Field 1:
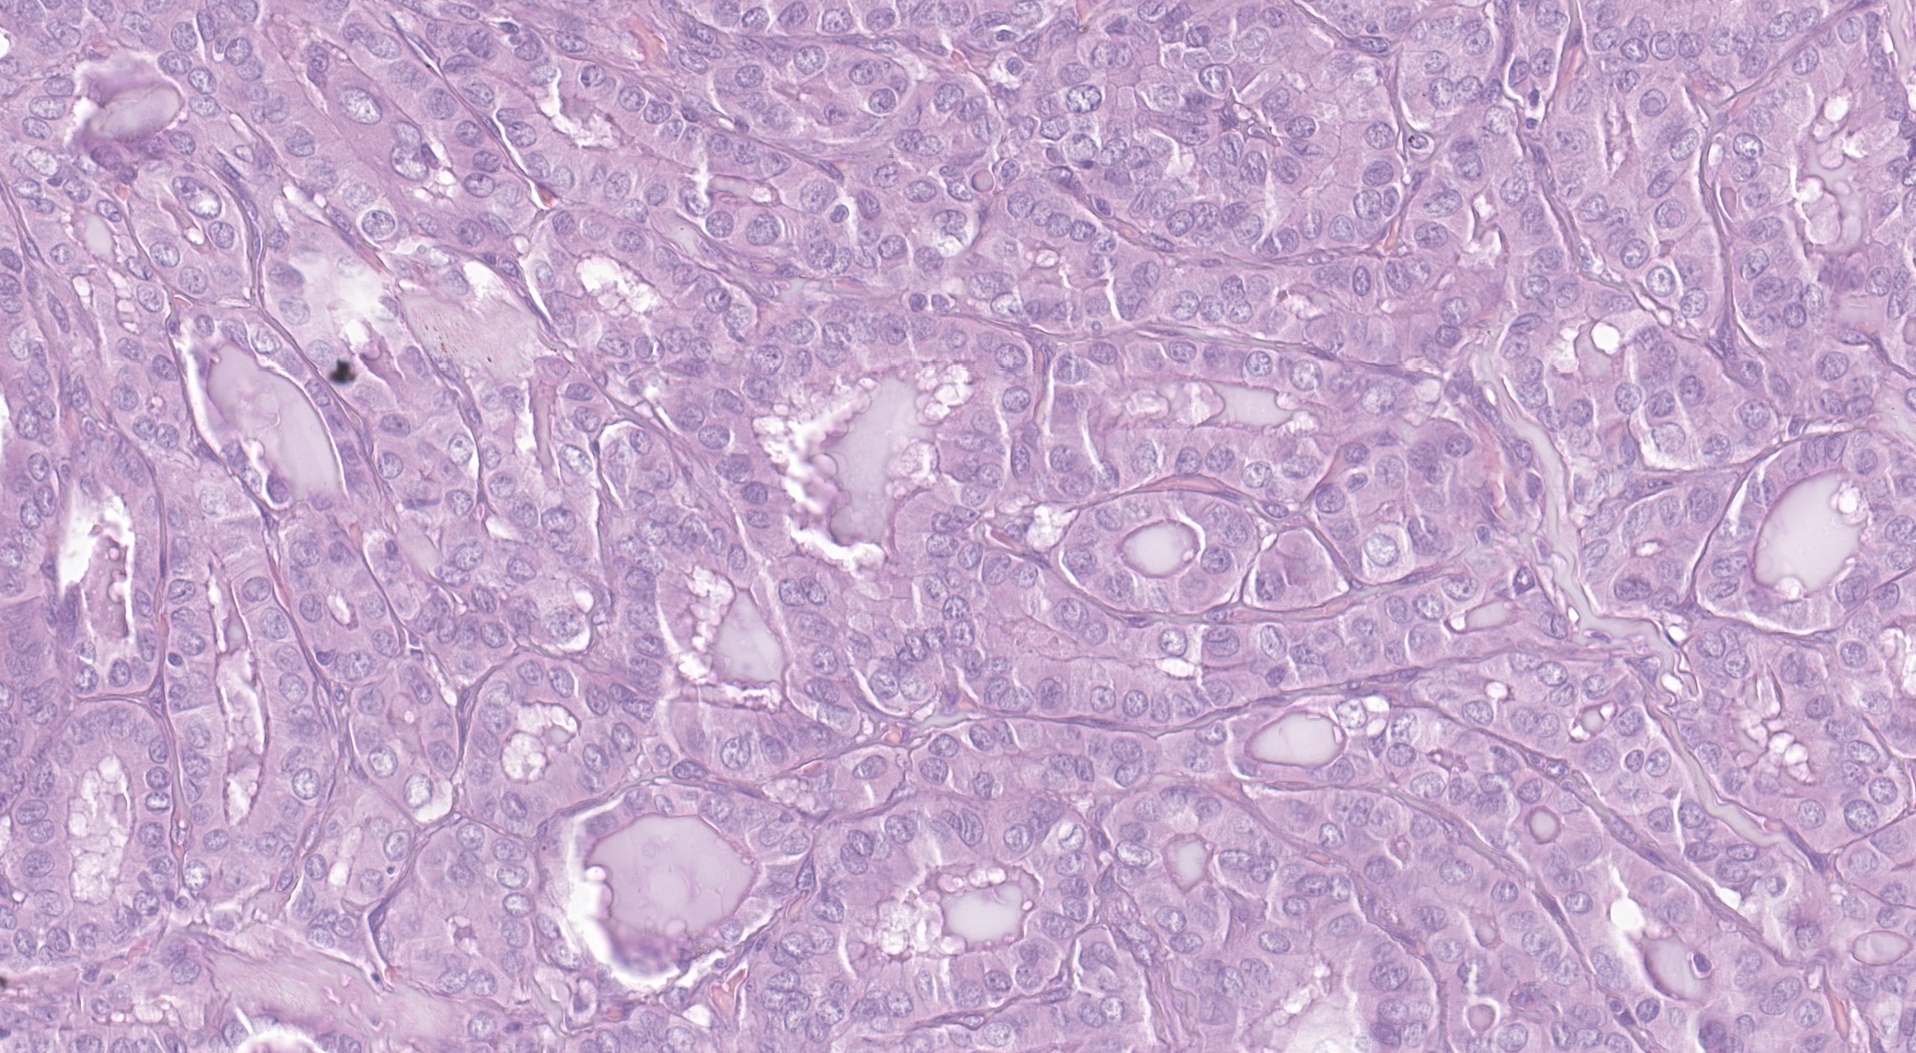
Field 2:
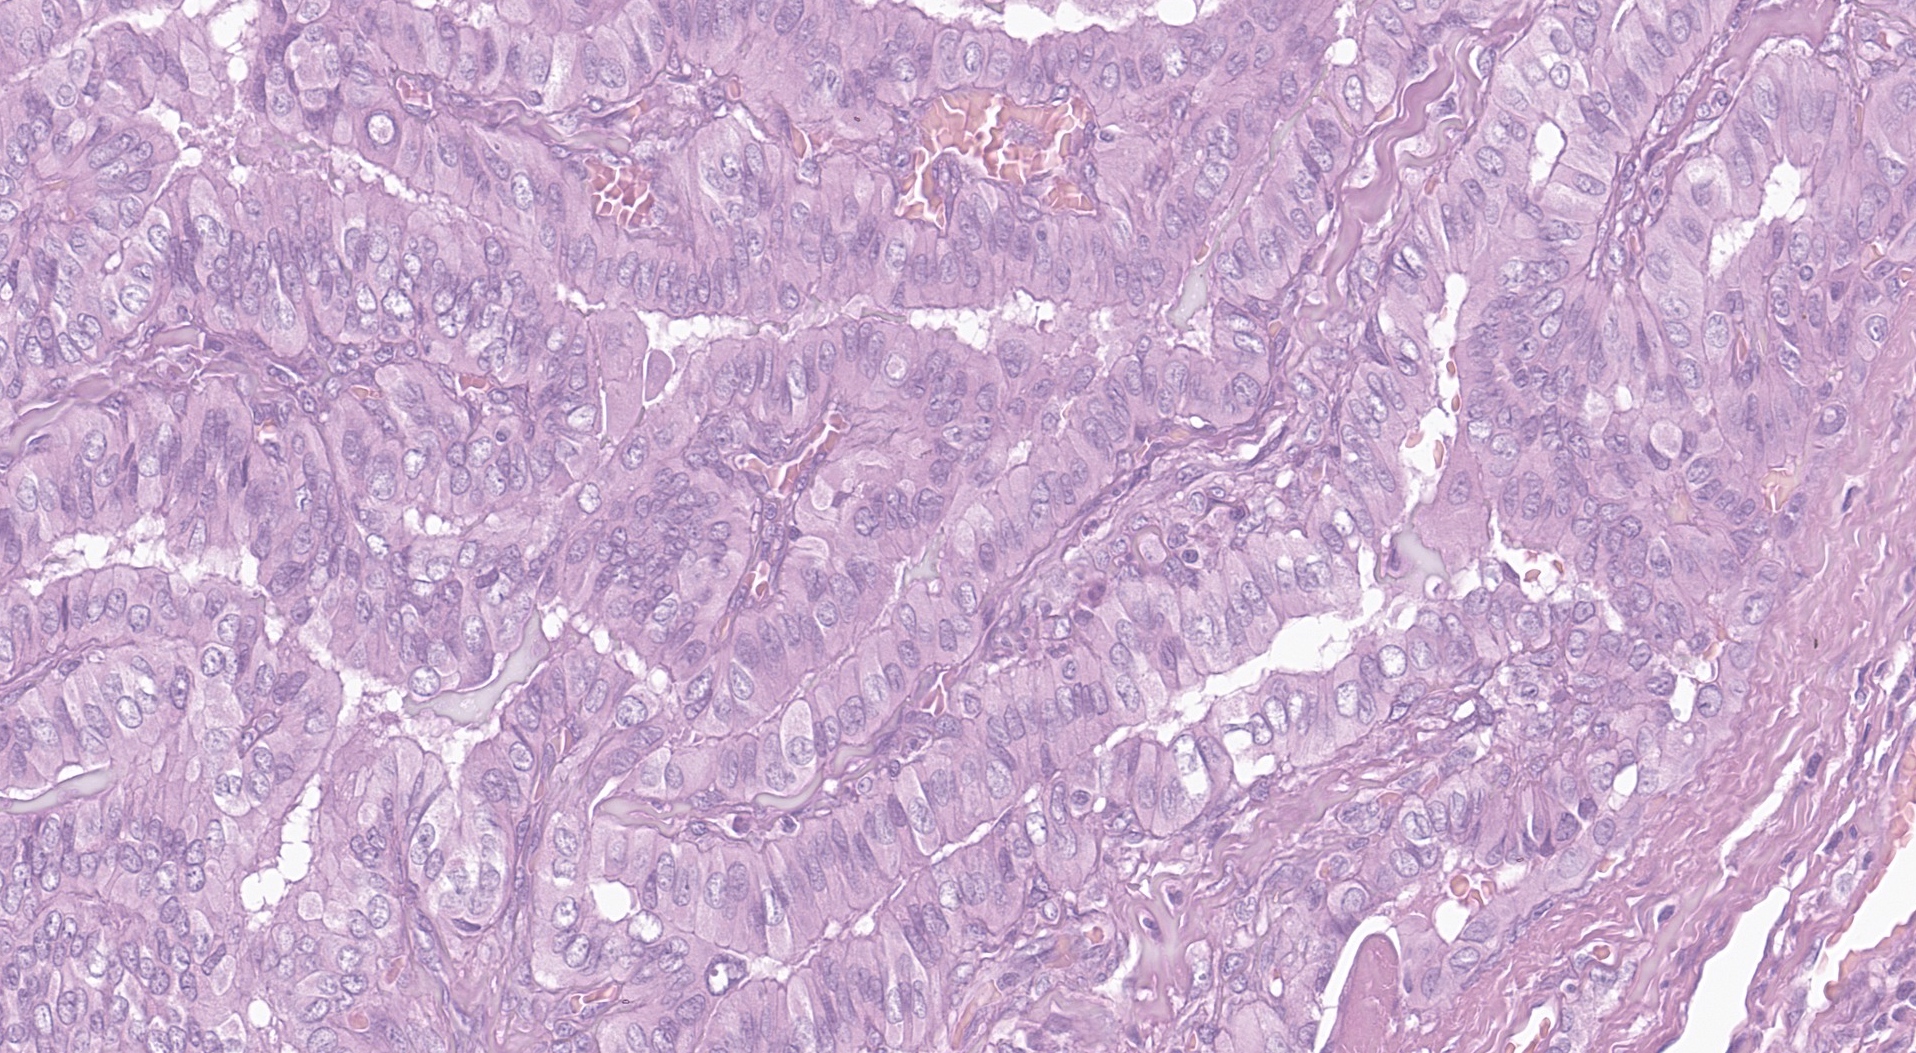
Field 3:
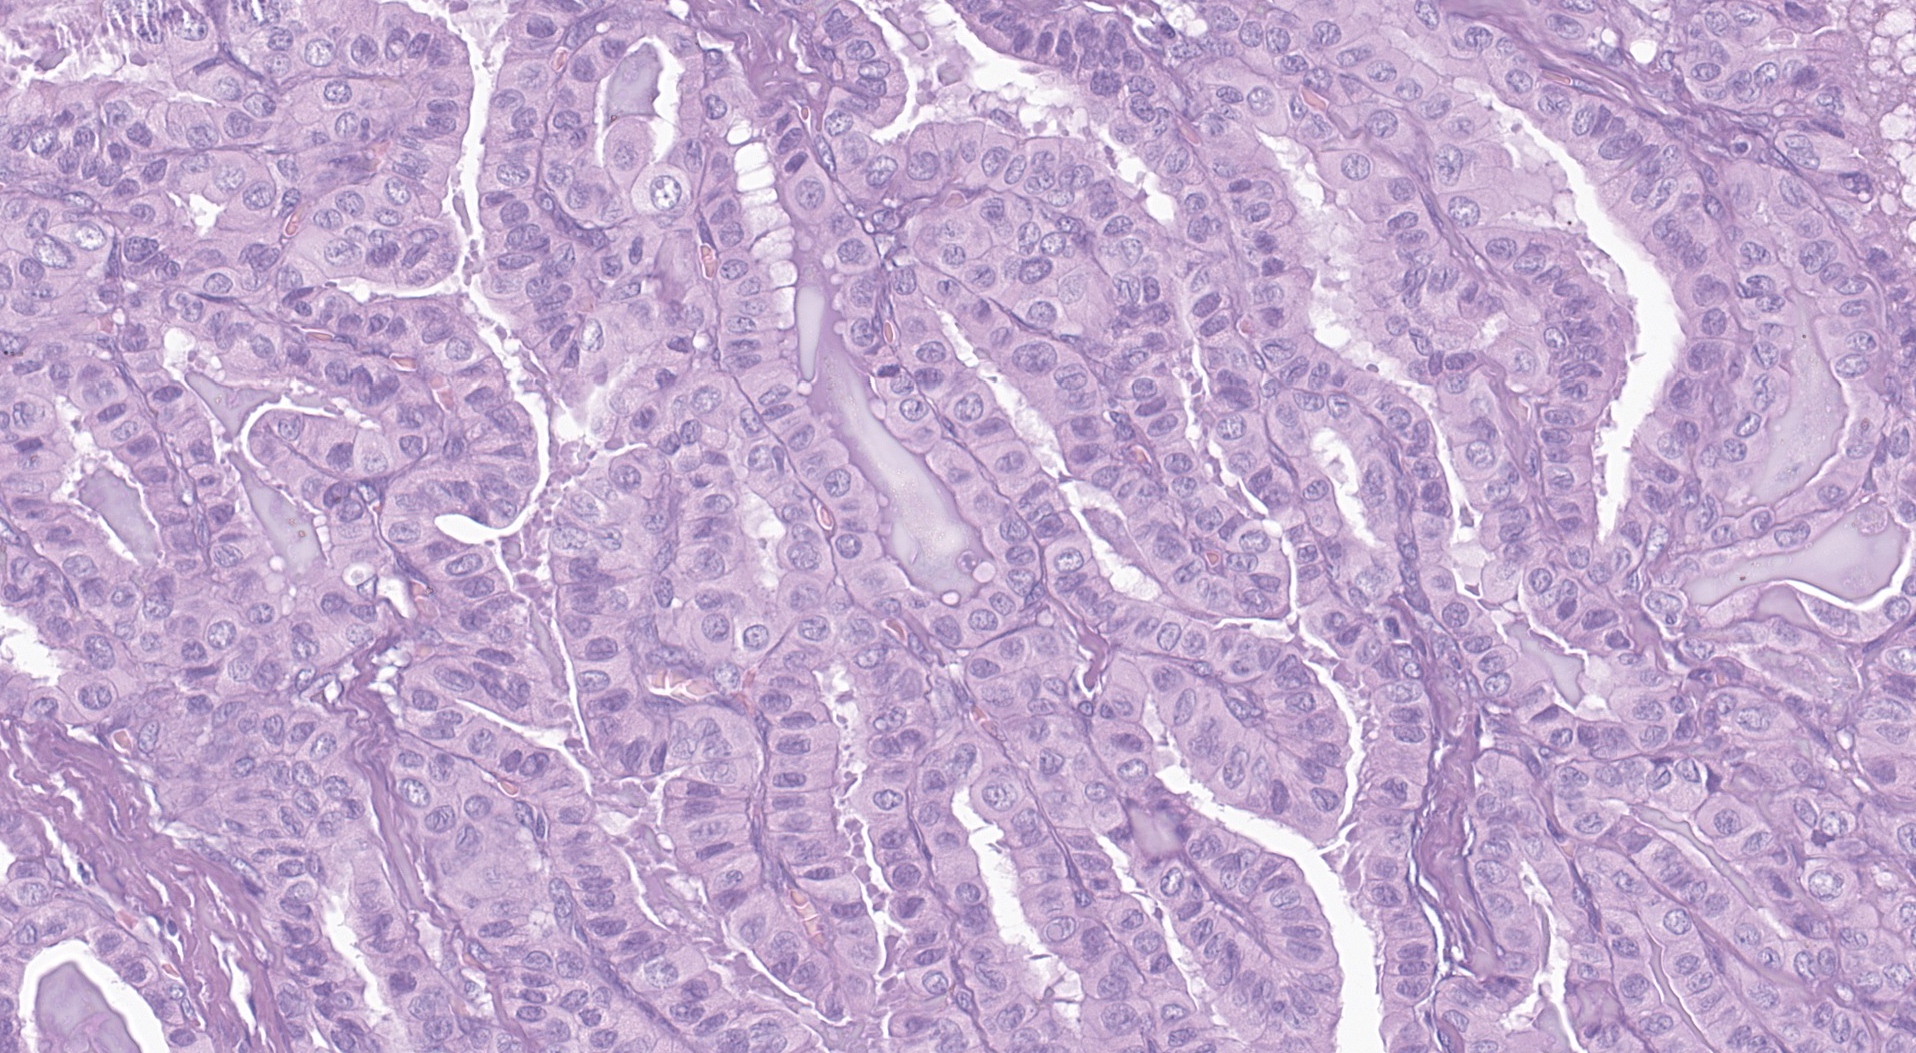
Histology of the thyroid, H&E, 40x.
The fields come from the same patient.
Microscopy: features of papillary thyroid carcinoma.